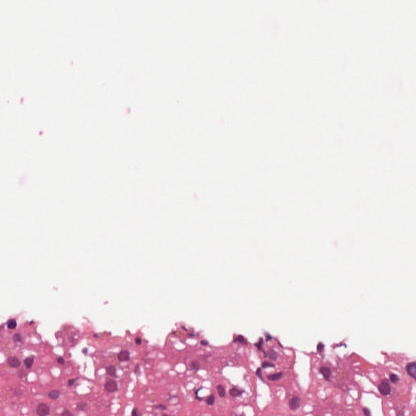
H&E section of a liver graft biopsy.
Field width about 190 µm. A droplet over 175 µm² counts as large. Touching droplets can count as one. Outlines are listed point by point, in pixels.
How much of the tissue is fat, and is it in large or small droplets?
About 3%.
Only small droplets, about 20 in all.